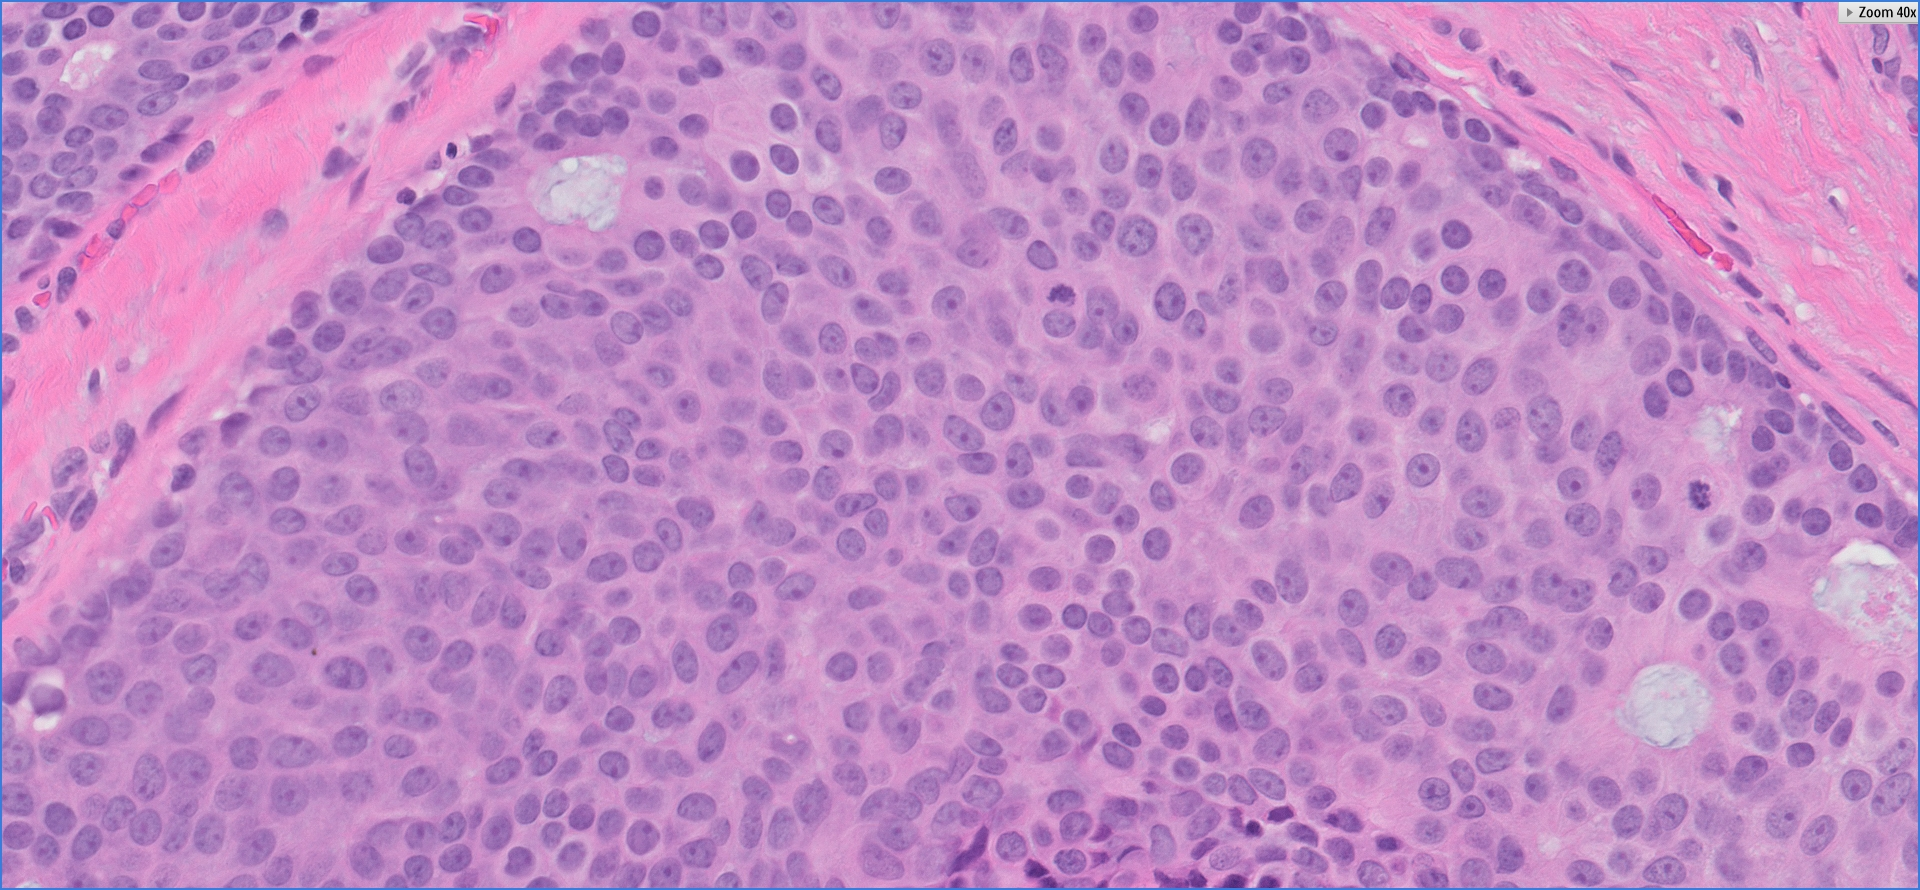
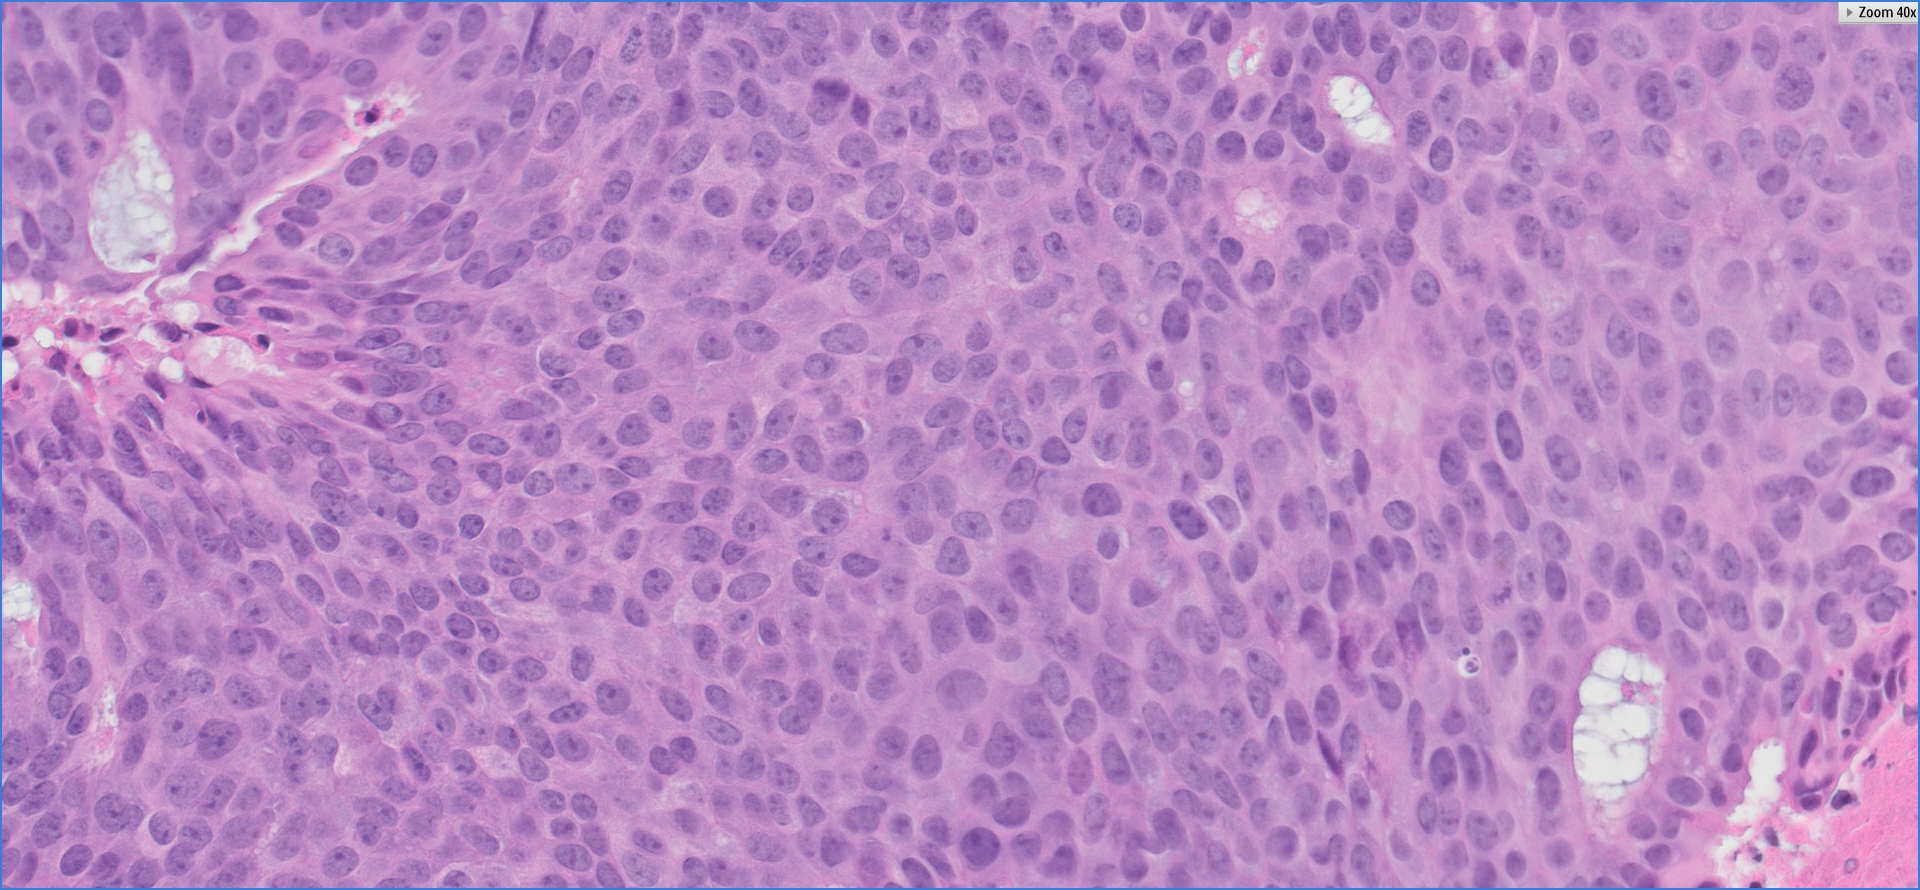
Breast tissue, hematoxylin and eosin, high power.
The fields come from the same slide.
Lesion in these ducts: ductal carcinoma in situ, intermediate grade.